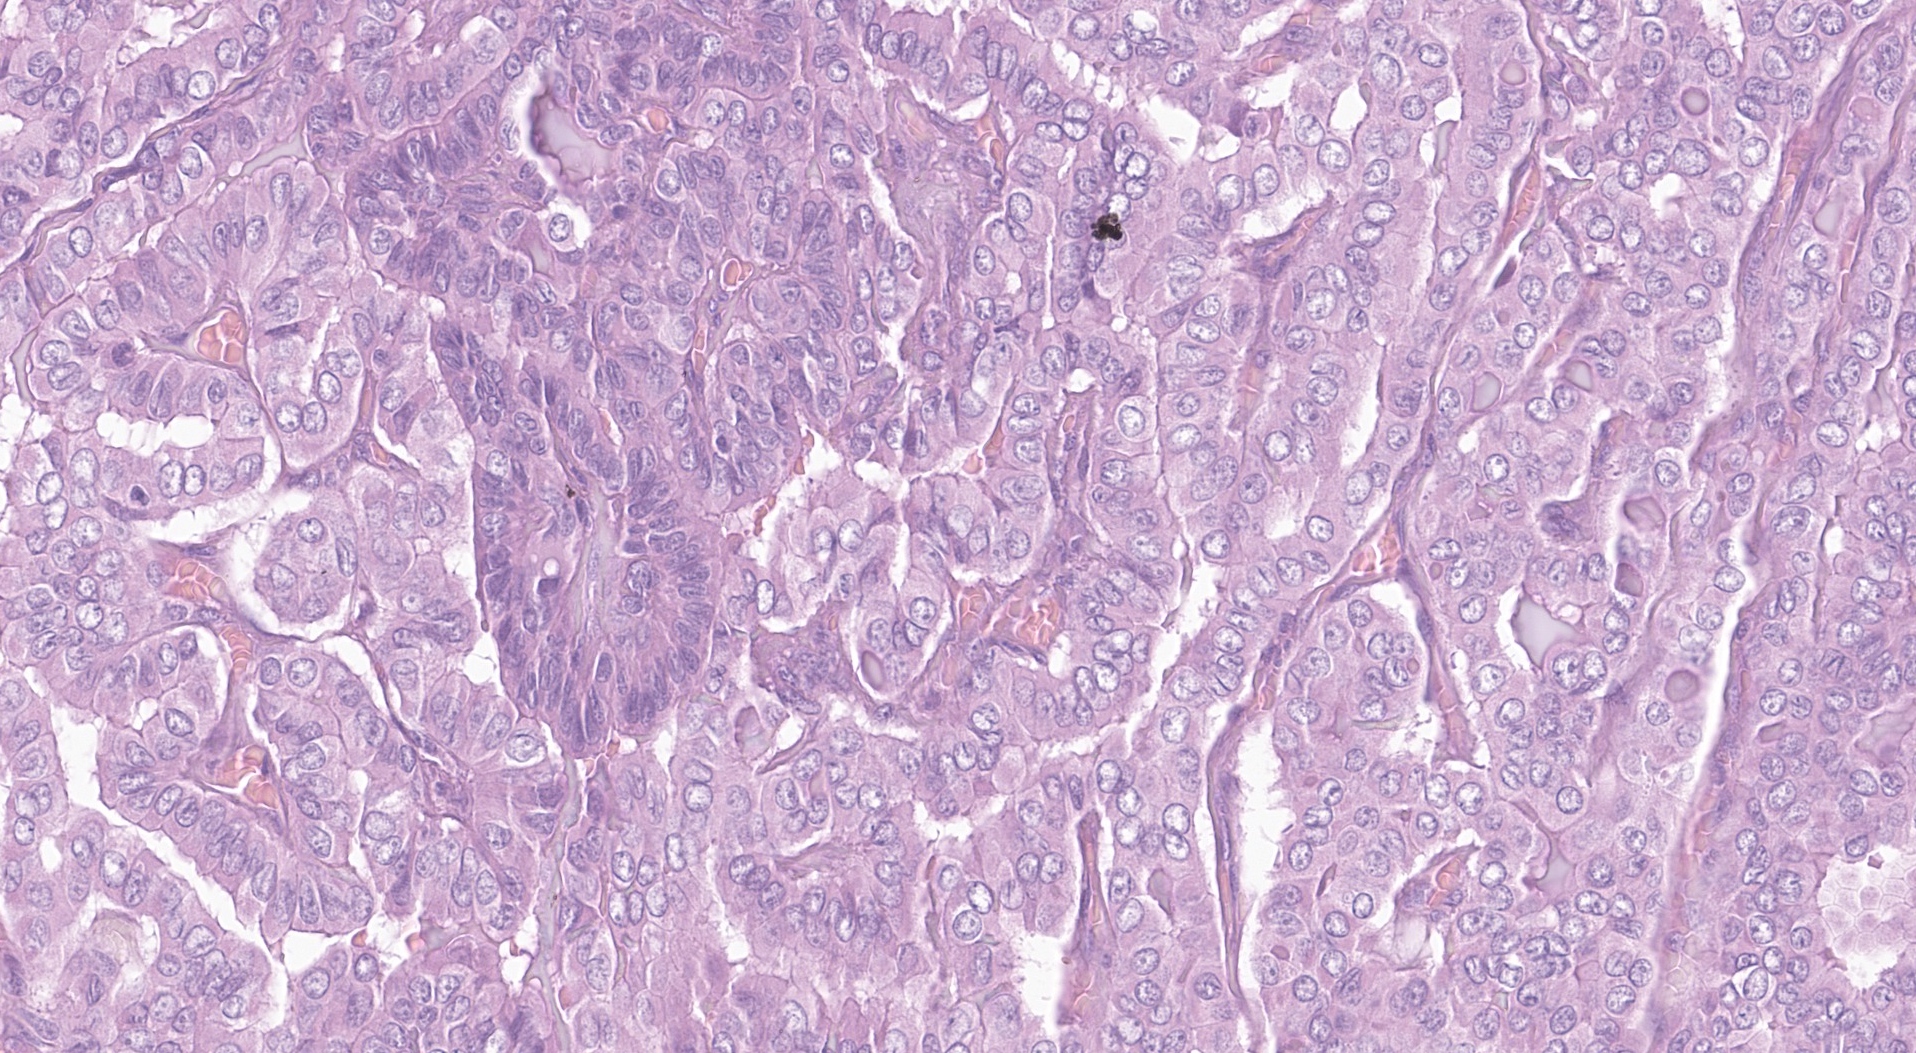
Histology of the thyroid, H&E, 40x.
The appearance is that of papillary thyroid carcinoma.